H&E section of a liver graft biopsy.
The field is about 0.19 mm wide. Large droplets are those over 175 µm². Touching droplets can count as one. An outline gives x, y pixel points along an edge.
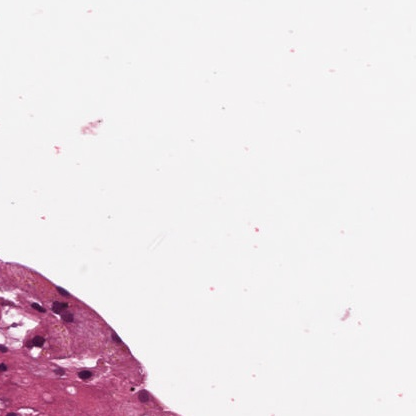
Fat droplets take up about 1.2% of the tissue in this field, only small droplets, 3 in all.